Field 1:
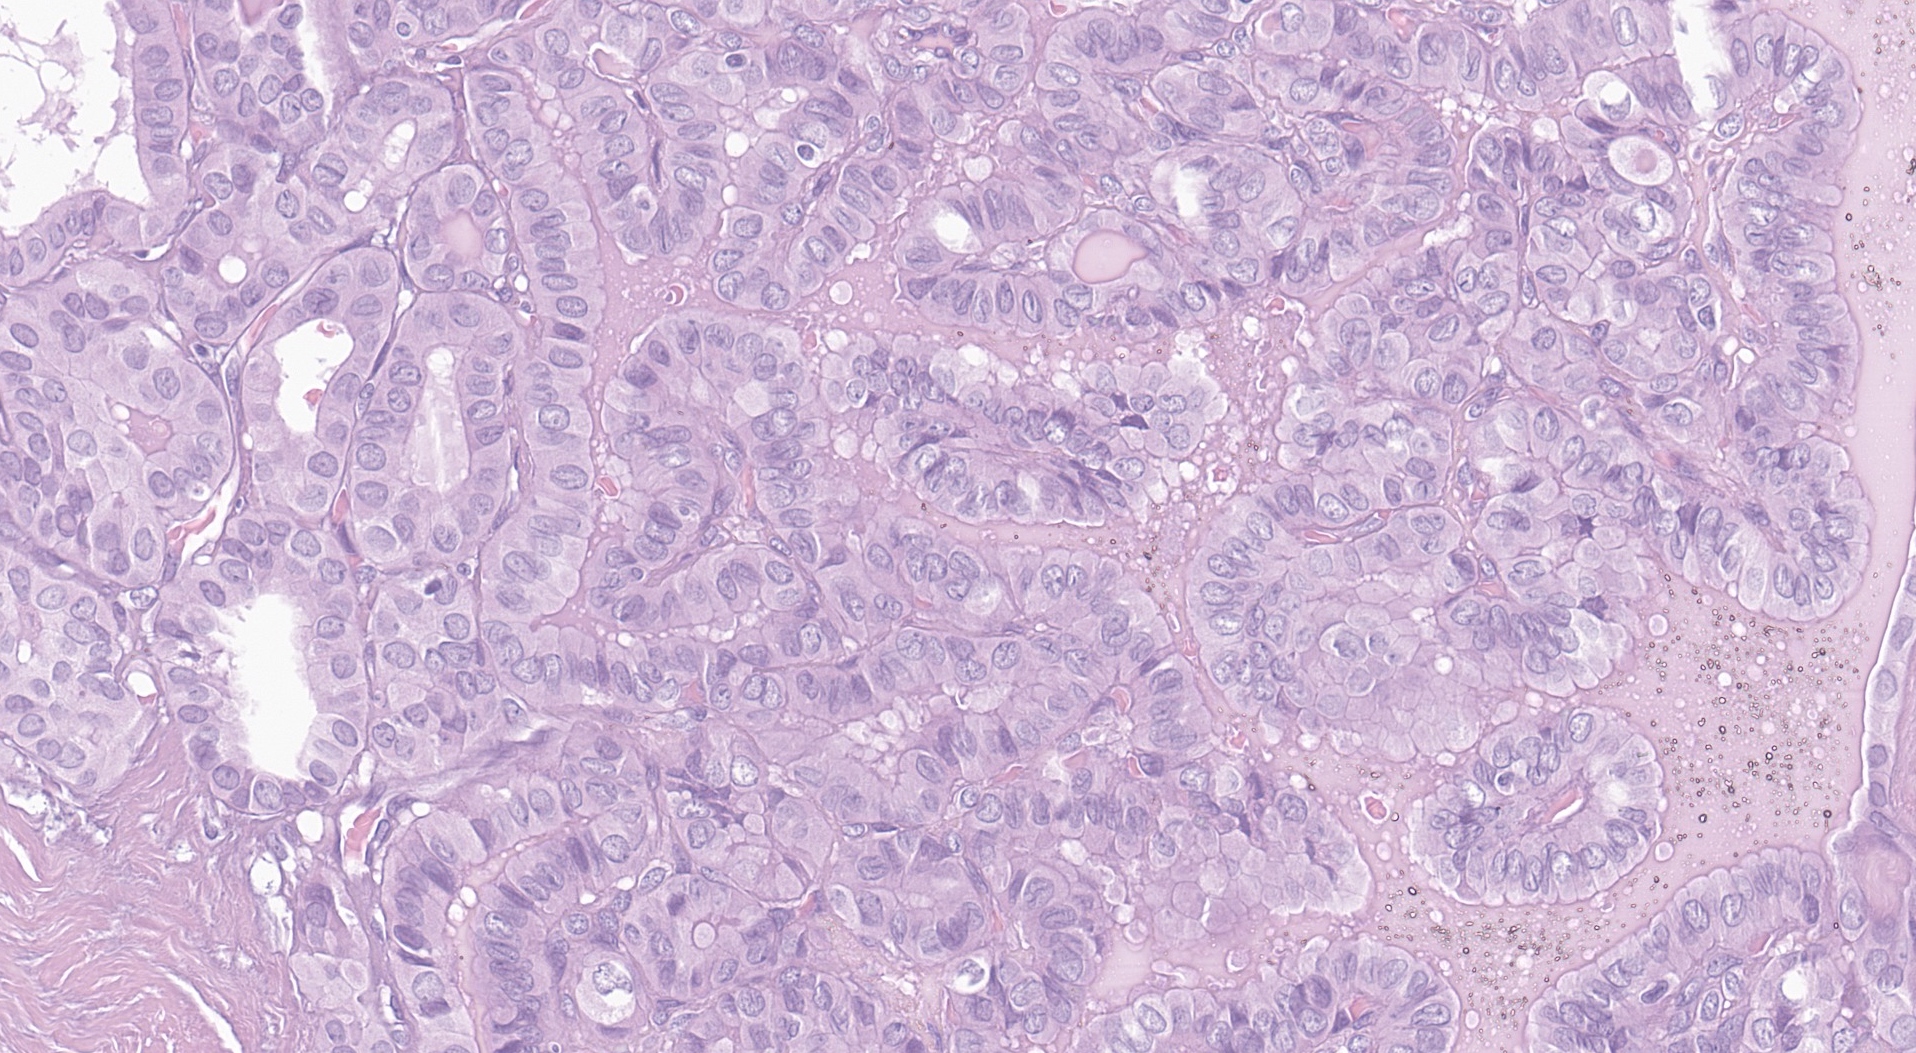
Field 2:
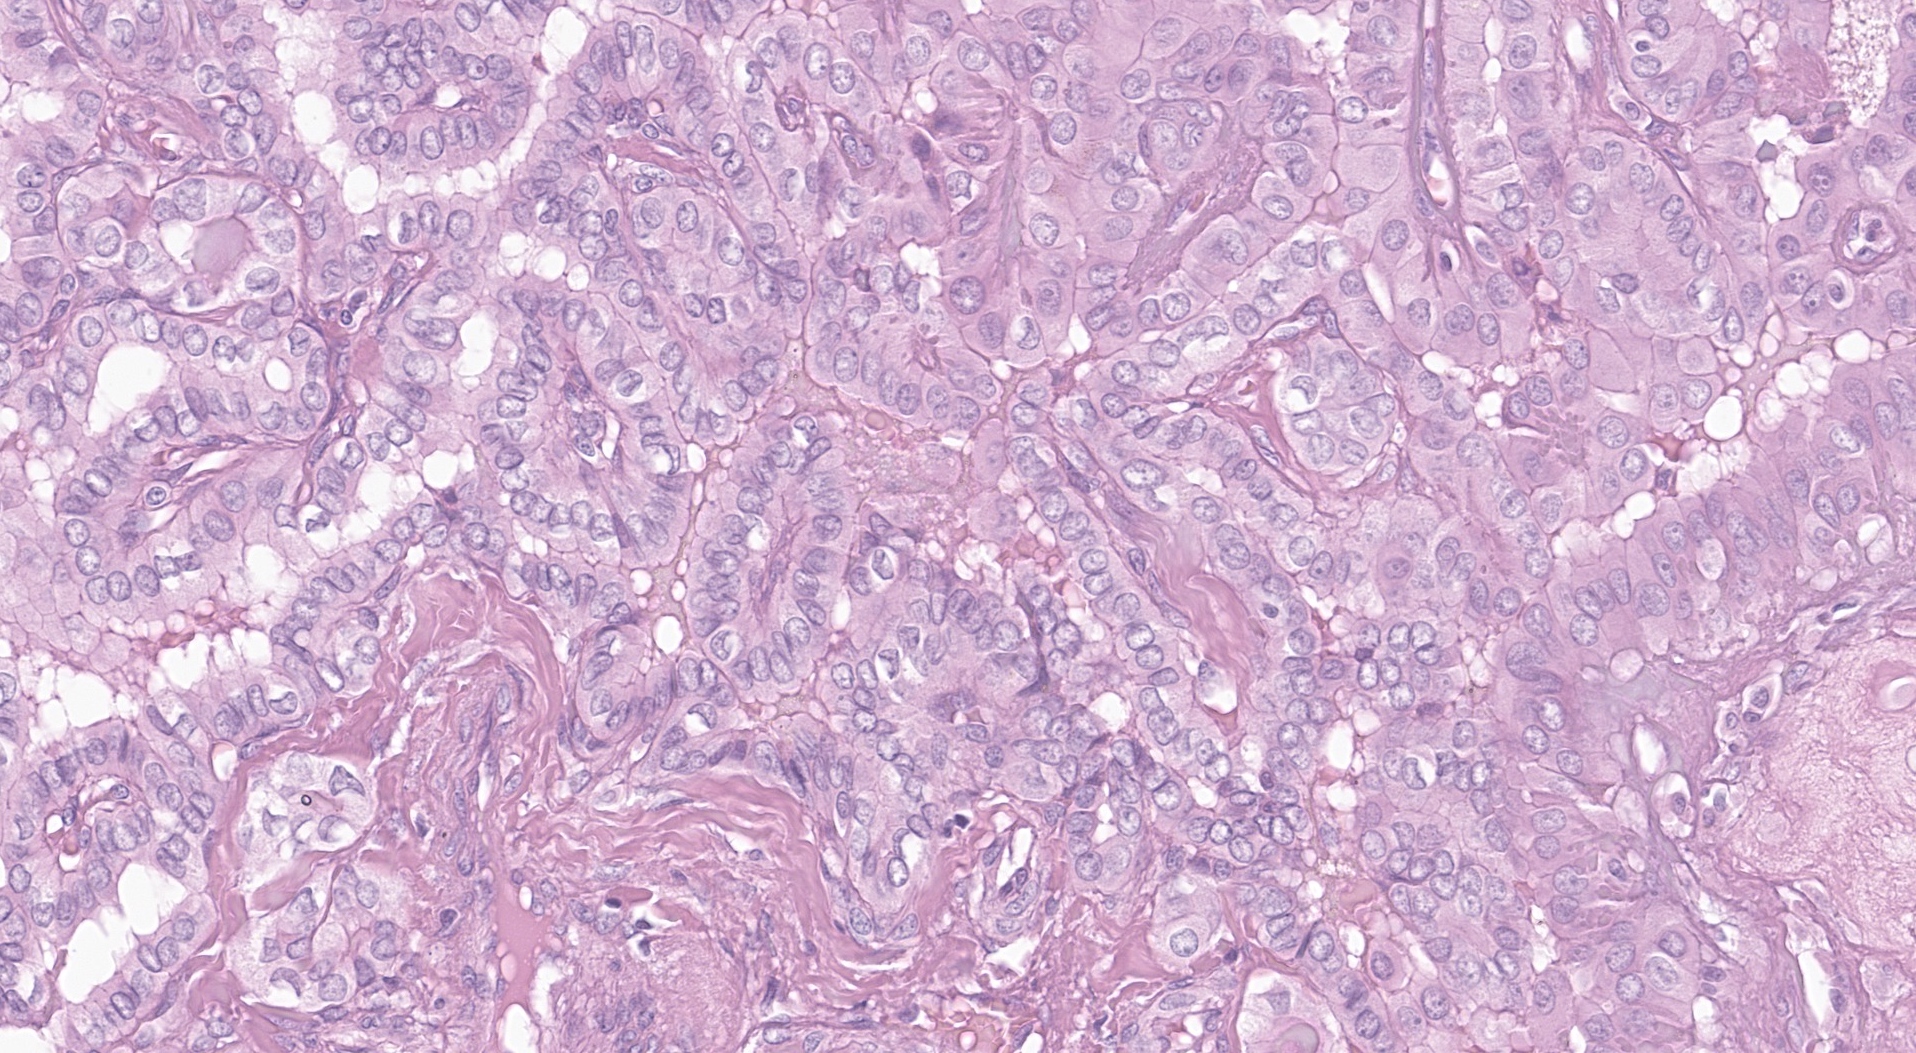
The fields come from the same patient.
Thyroid, H&E.
Field 1: features of papillary thyroid carcinoma.
Field 2: features of papillary thyroid carcinoma.